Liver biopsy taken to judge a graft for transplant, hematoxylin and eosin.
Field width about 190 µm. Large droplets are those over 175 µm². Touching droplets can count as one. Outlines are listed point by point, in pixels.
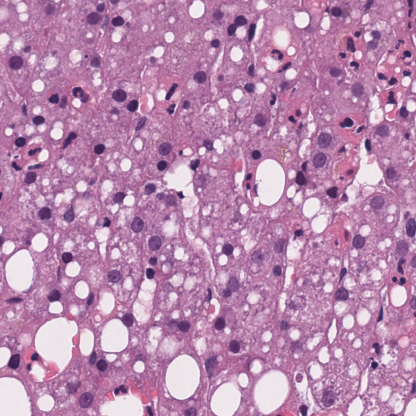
Steatosis: about 11% of the tissue area
Pattern: a mix of large and small droplets
Droplets: 8 large droplets (about 5% of the tissue) and about 95 small droplets
6 largest droplets:
0,379 0,415 29,415 29,402 19,384 11,380
71,318 47,319 42,324 35,336 37,352 43,358 52,359 59,371 61,371 67,363 67,360 71,353 71,338 77,328 76,322 74,320 71,320
177,358 172,362 167,371 167,389 168,391 169,389 172,396 175,398 185,398 192,396 195,393 198,385 197,364 192,359
245,374 239,375 239,383 238,384 237,383 227,383 218,387 212,394 212,409 213,410 213,413 212,414 211,413 212,415 235,415 240,405 240,389 239,388 245,387 247,385 247,376
269,159 260,162 257,167 257,184 258,185 257,195 258,198 253,200 253,205 254,206 257,206 260,202 263,204 272,204 282,190 283,187 283,182 278,167 280,166 282,168 277,163
287,374 278,370 273,370 270,372 267,372 260,380 255,388 255,401 257,408 260,412 268,413 282,405 288,394 288,376